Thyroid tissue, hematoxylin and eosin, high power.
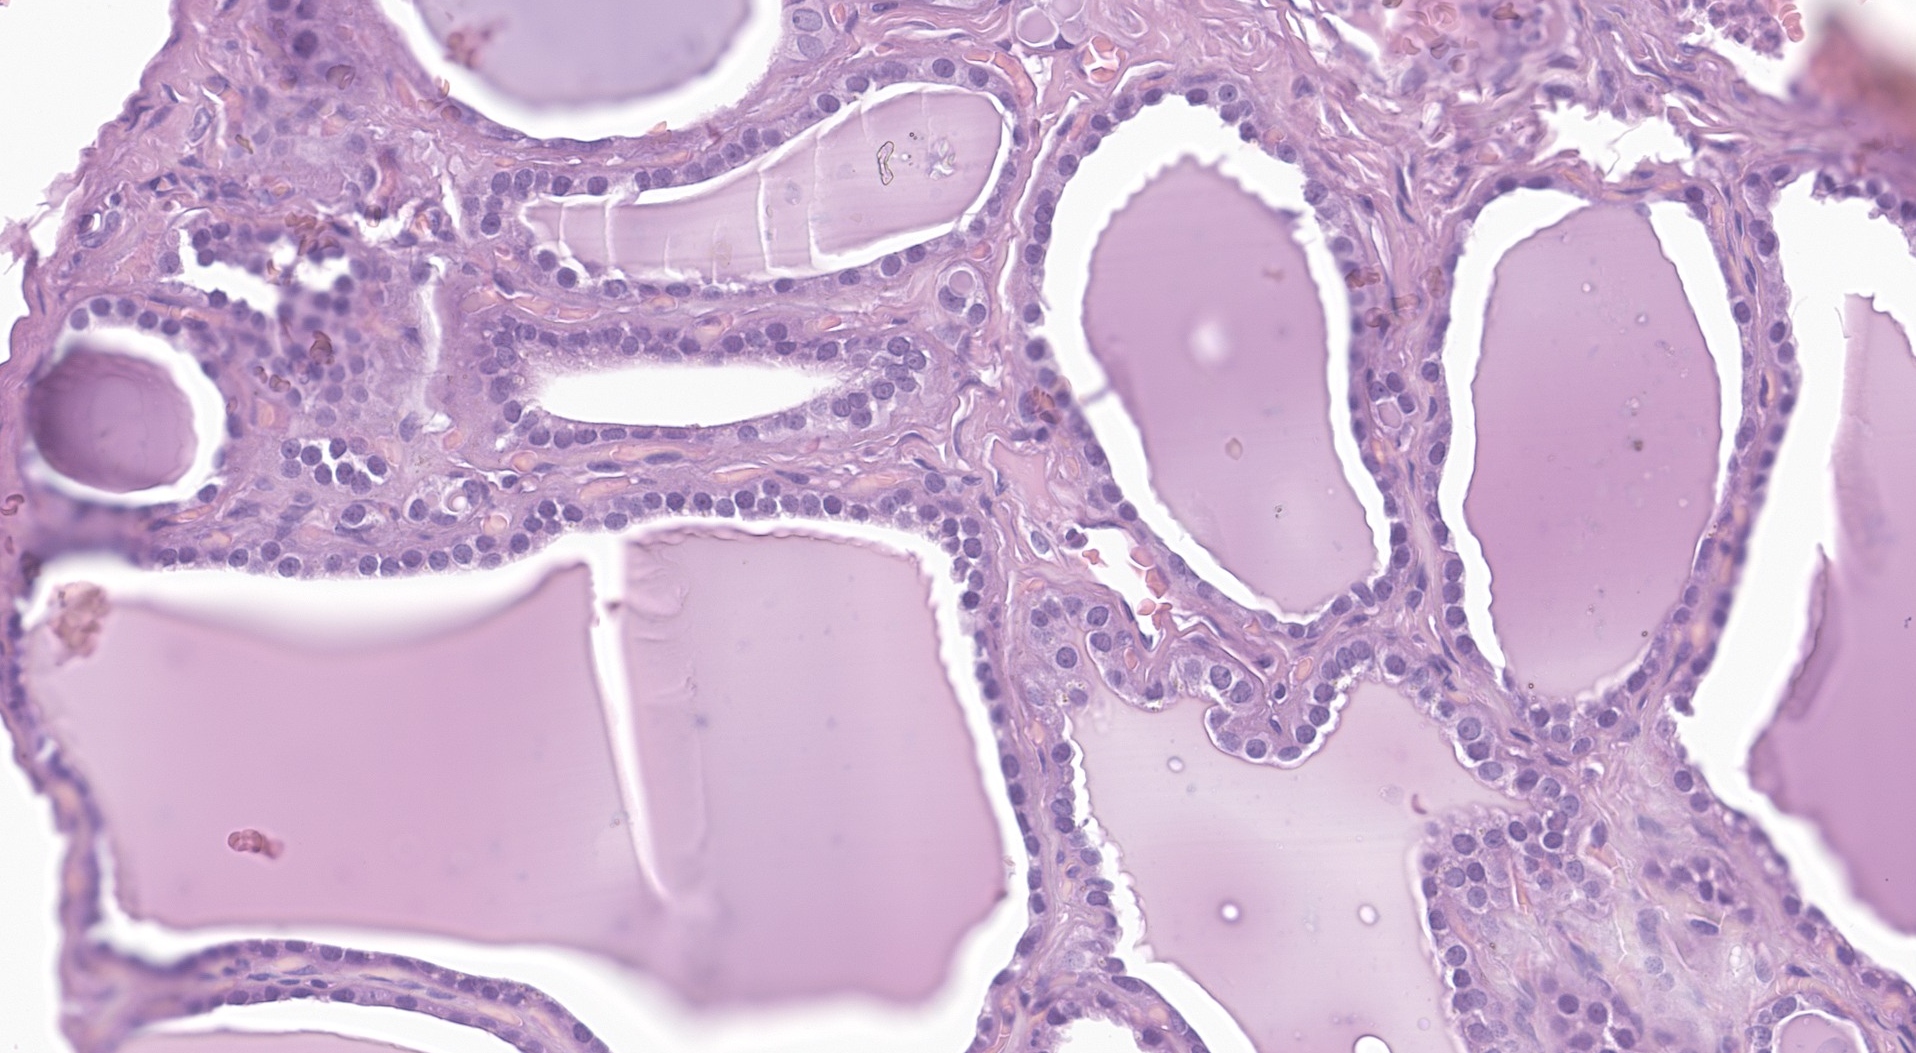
Microscopy: no sign of papillary carcinoma.